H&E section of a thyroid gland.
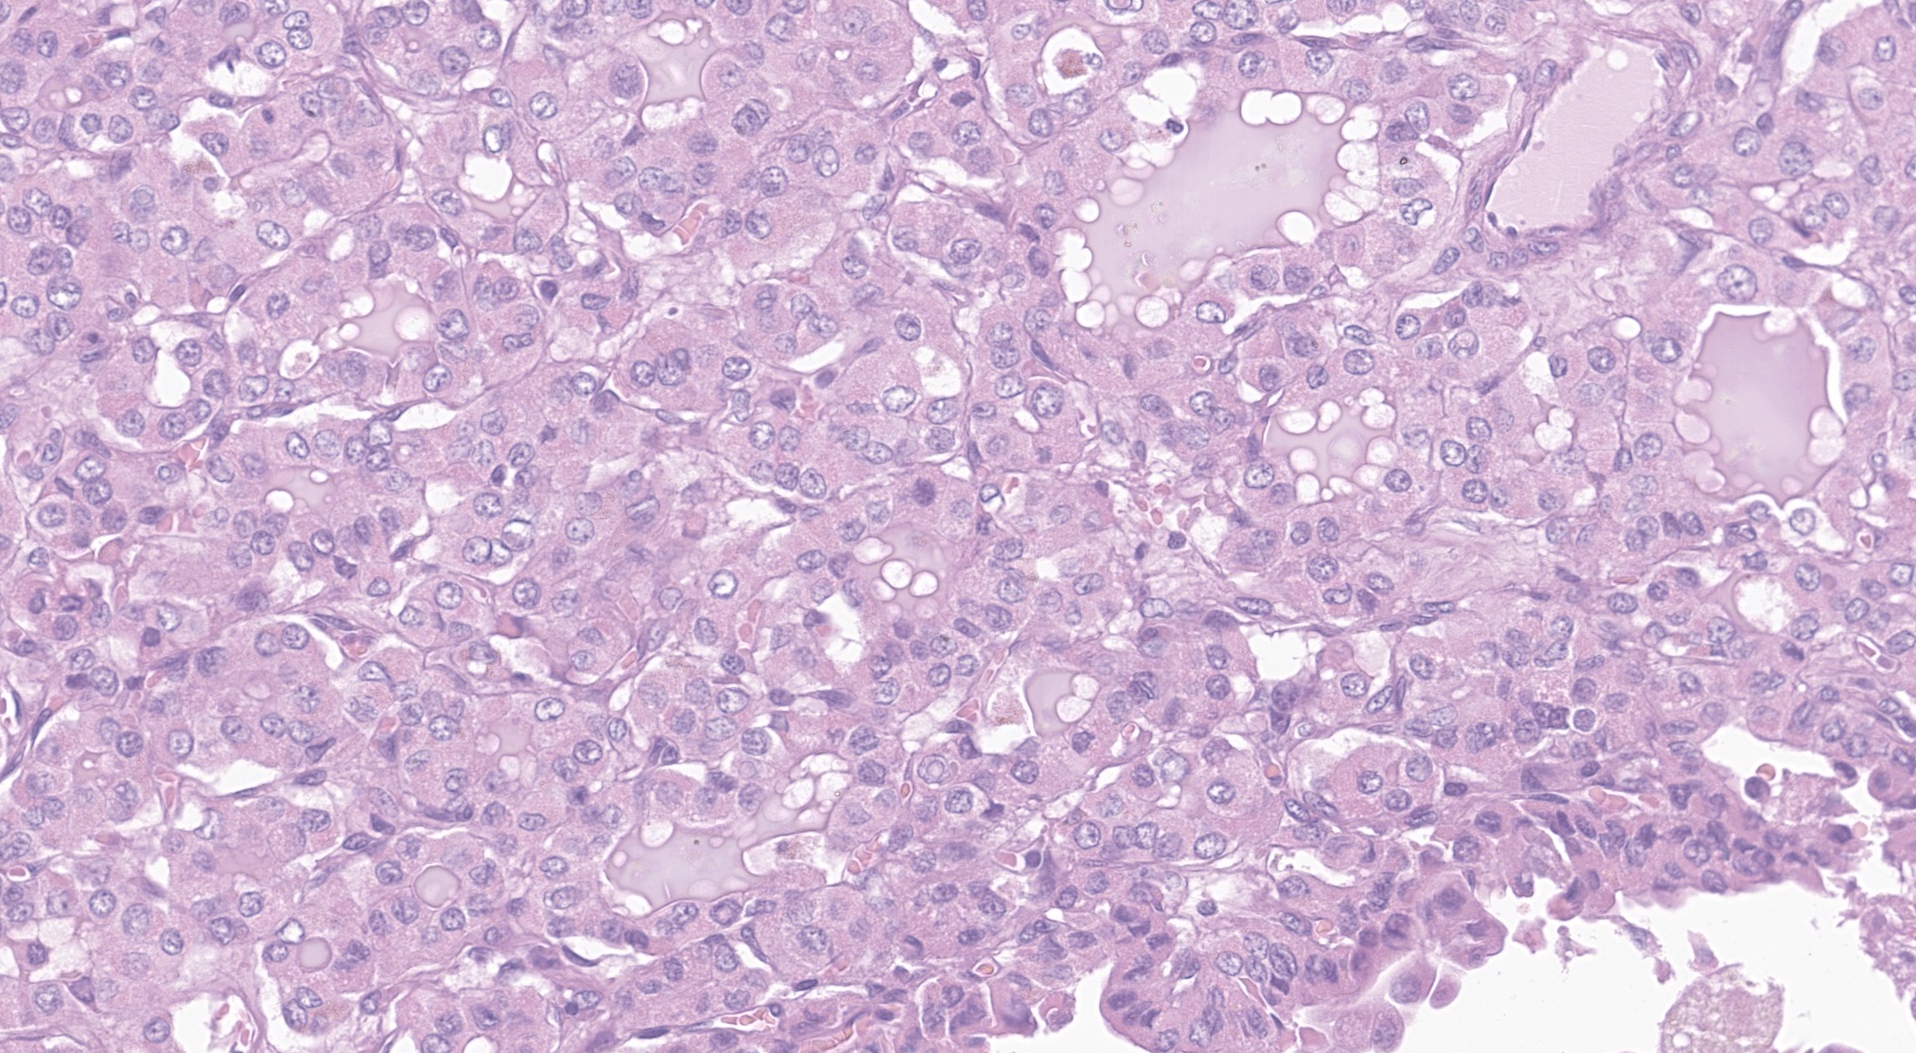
The appearance is that of papillary thyroid carcinoma.